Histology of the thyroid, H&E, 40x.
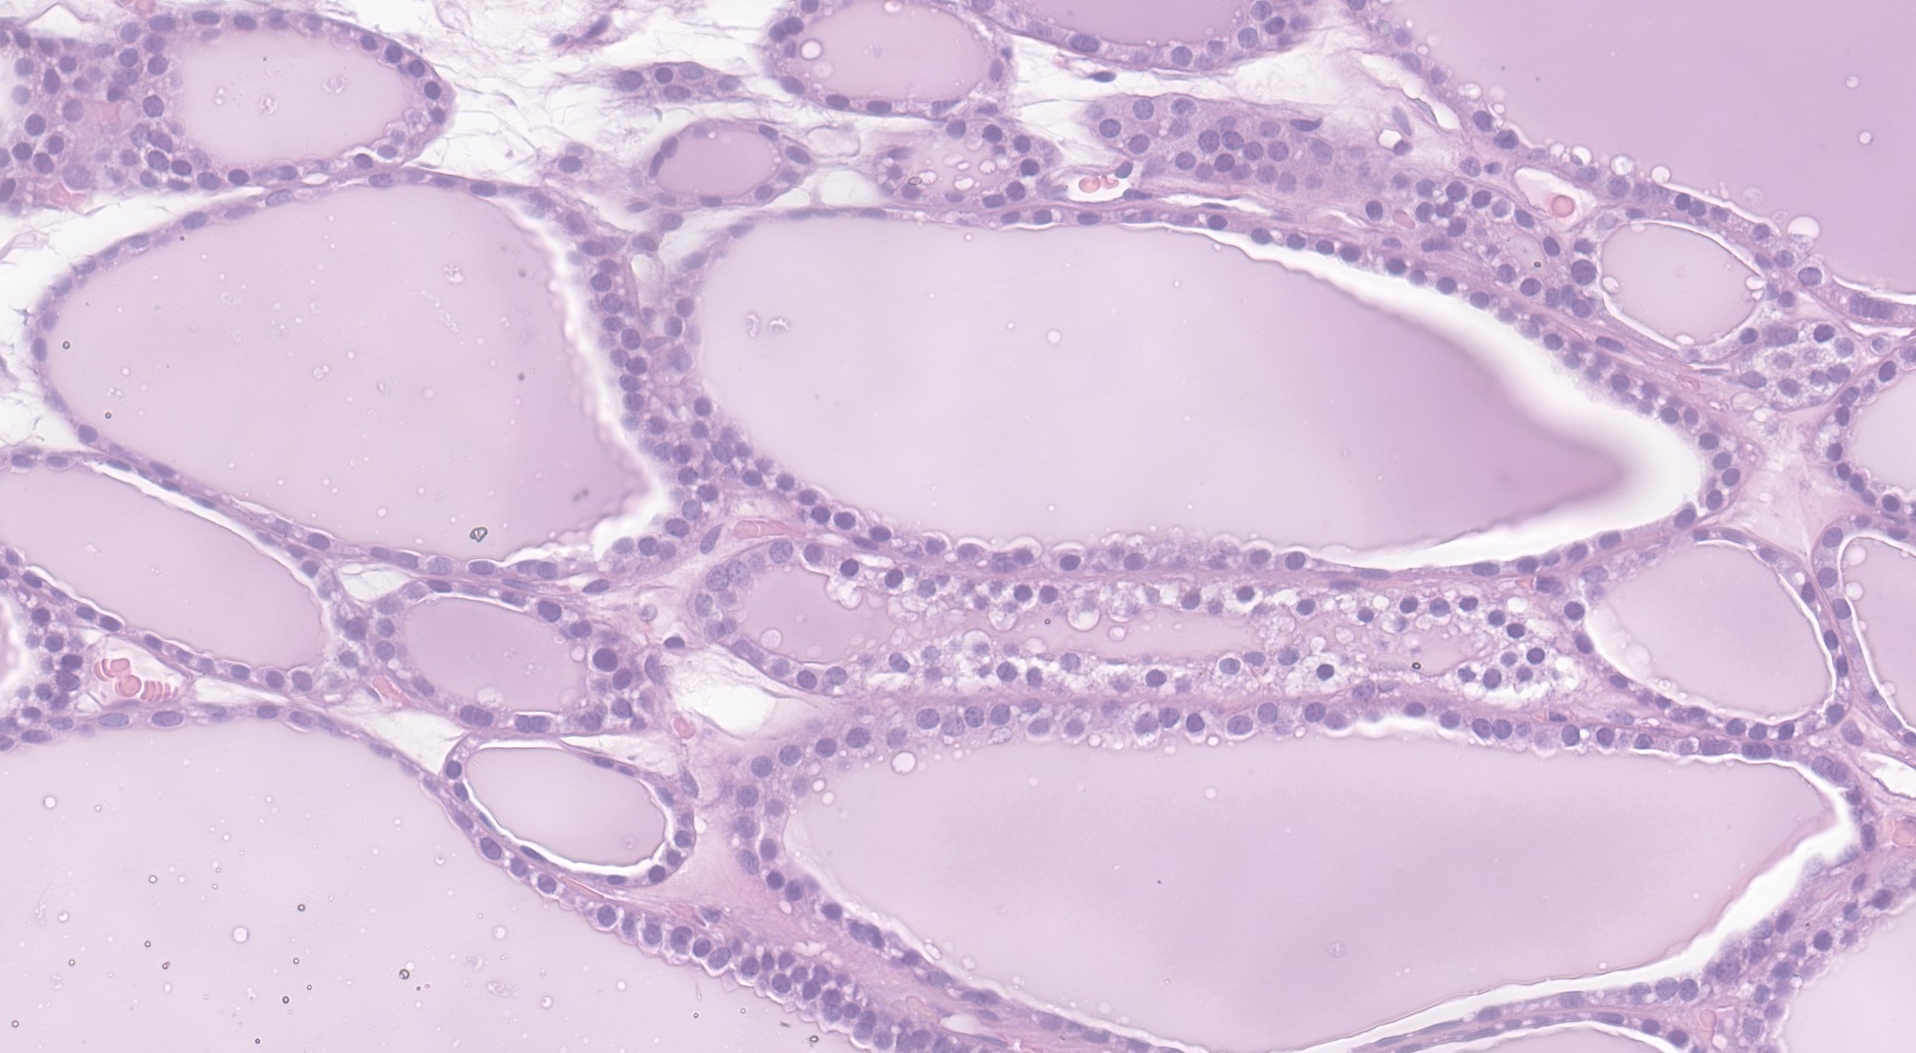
Impression: no features of papillary thyroid carcinoma.